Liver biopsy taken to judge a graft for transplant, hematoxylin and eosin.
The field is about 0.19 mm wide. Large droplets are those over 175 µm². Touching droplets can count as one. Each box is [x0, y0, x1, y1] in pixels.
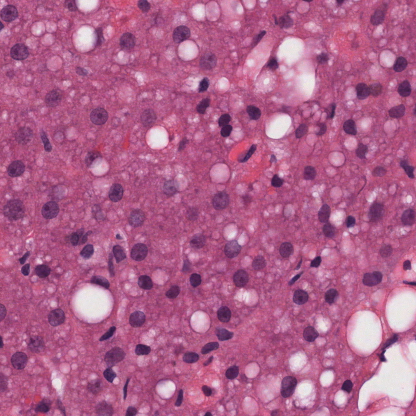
Steatosis: about 8% of the tissue area
Pattern: mostly small droplets by area
Droplets: 3 large droplets (about 1.8% of the tissue) and about 65 small droplets
Large droplets:
[71, 289, 106, 319]
[349, 316, 381, 355]
[384, 288, 413, 330]